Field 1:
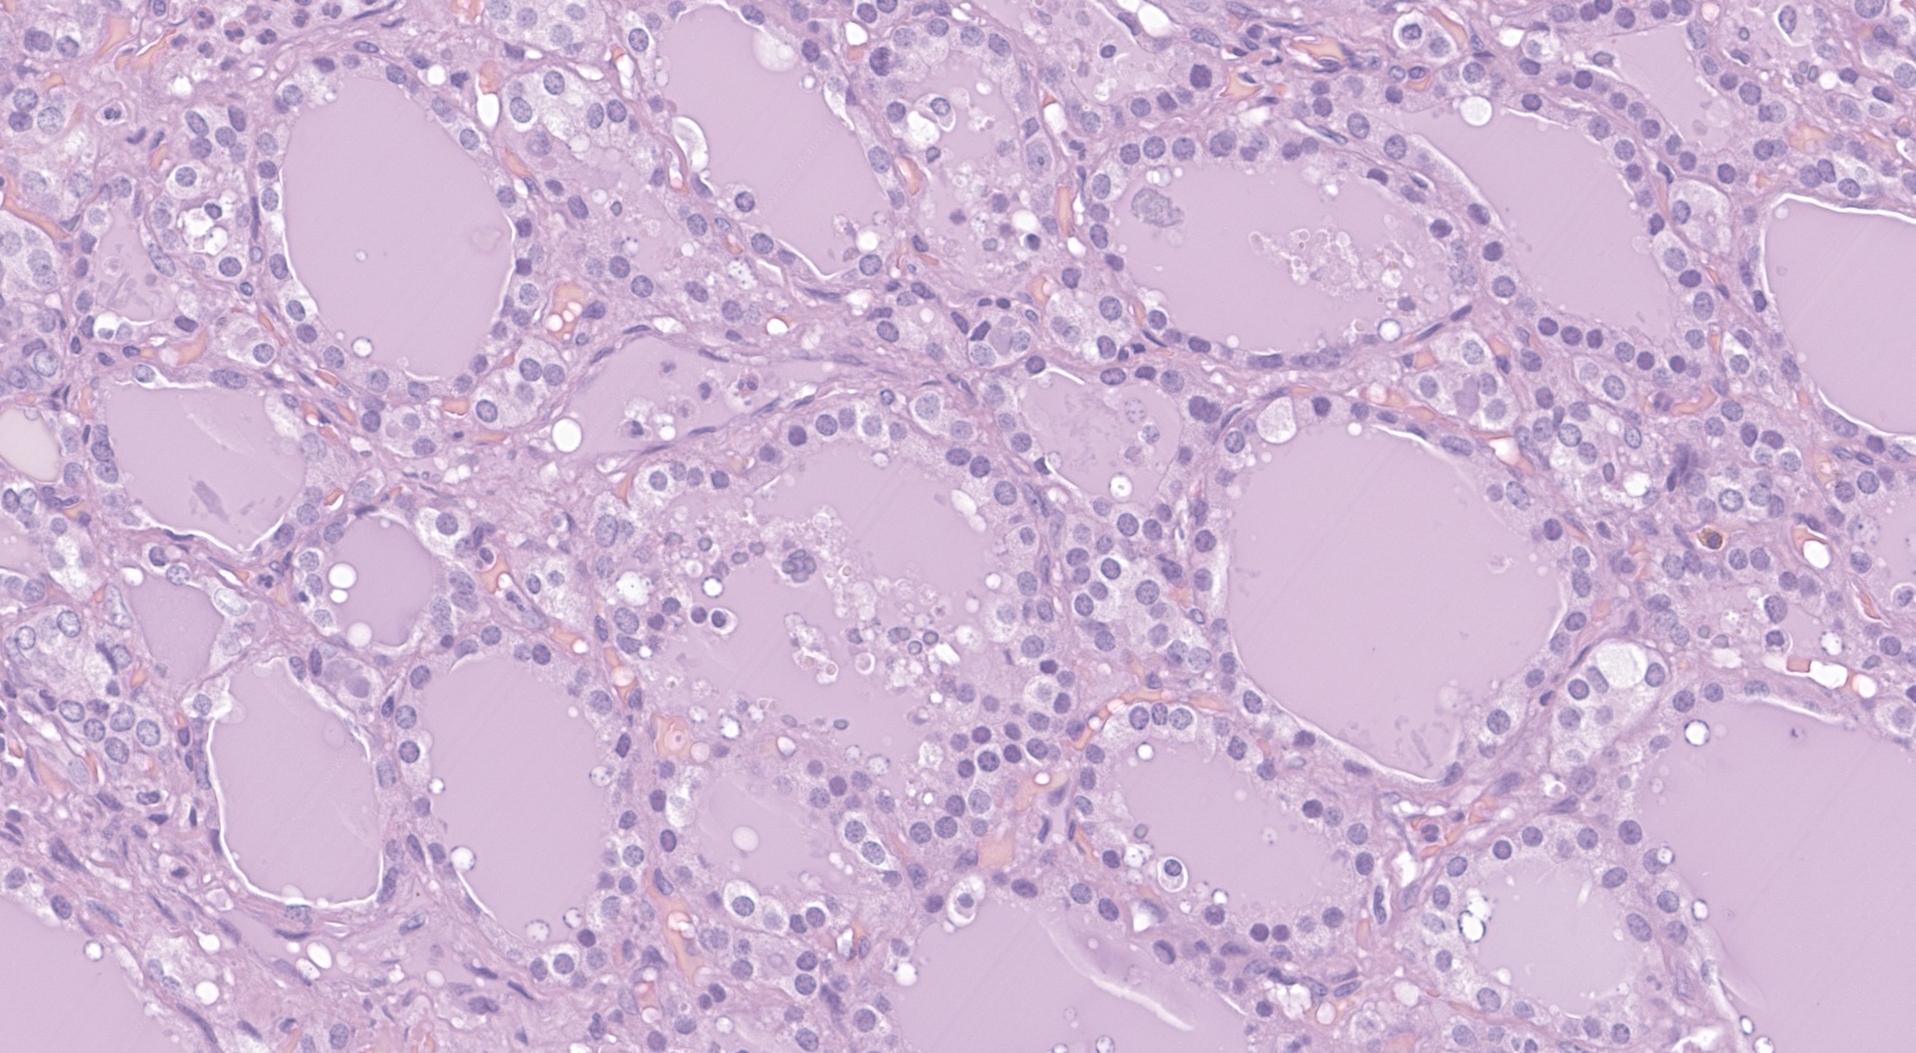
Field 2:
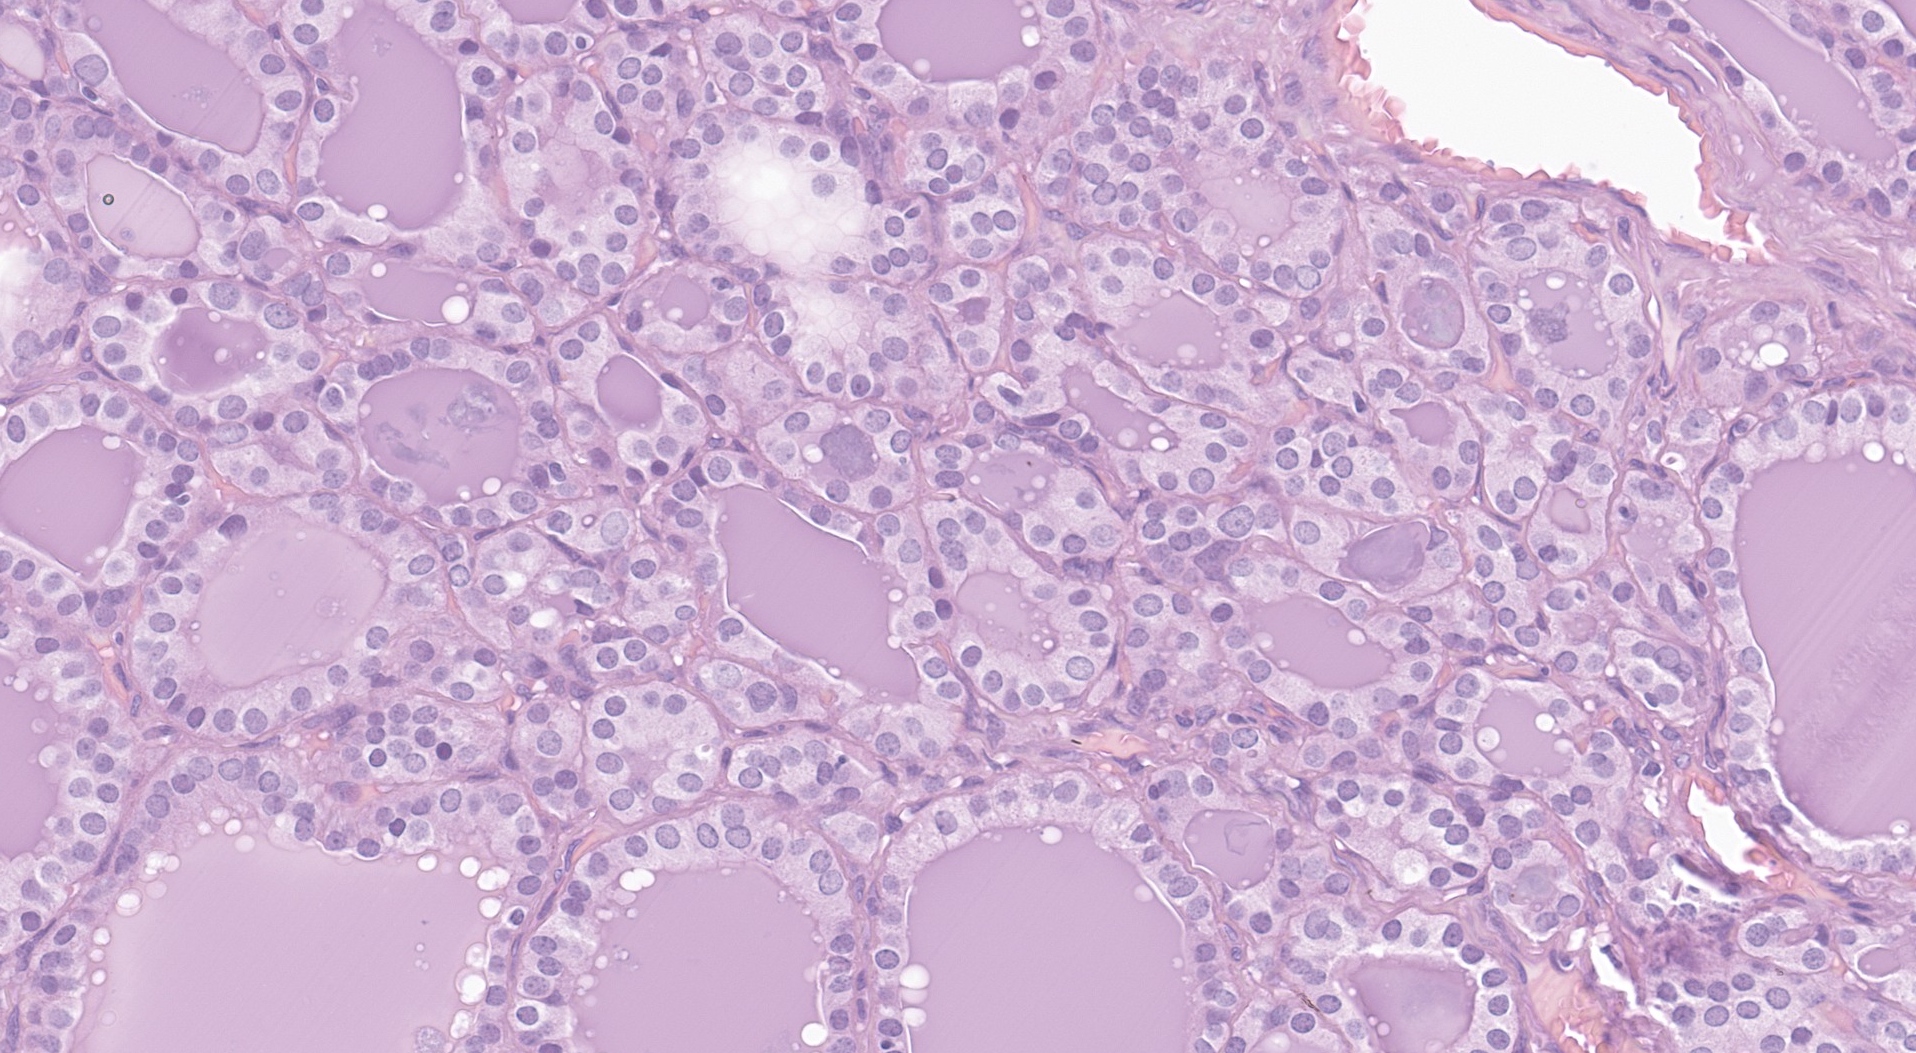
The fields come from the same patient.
H&E section of a thyroid gland.
Impression: thyroid tissue without features of papillary carcinoma.